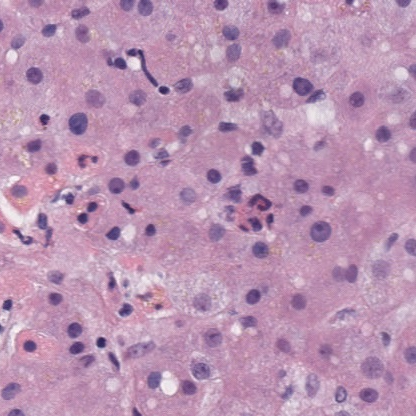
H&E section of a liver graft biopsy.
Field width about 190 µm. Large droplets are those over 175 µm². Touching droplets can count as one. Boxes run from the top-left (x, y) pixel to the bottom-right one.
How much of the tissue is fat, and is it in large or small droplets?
About 1.7%.
Only small droplets, about 25 in all.